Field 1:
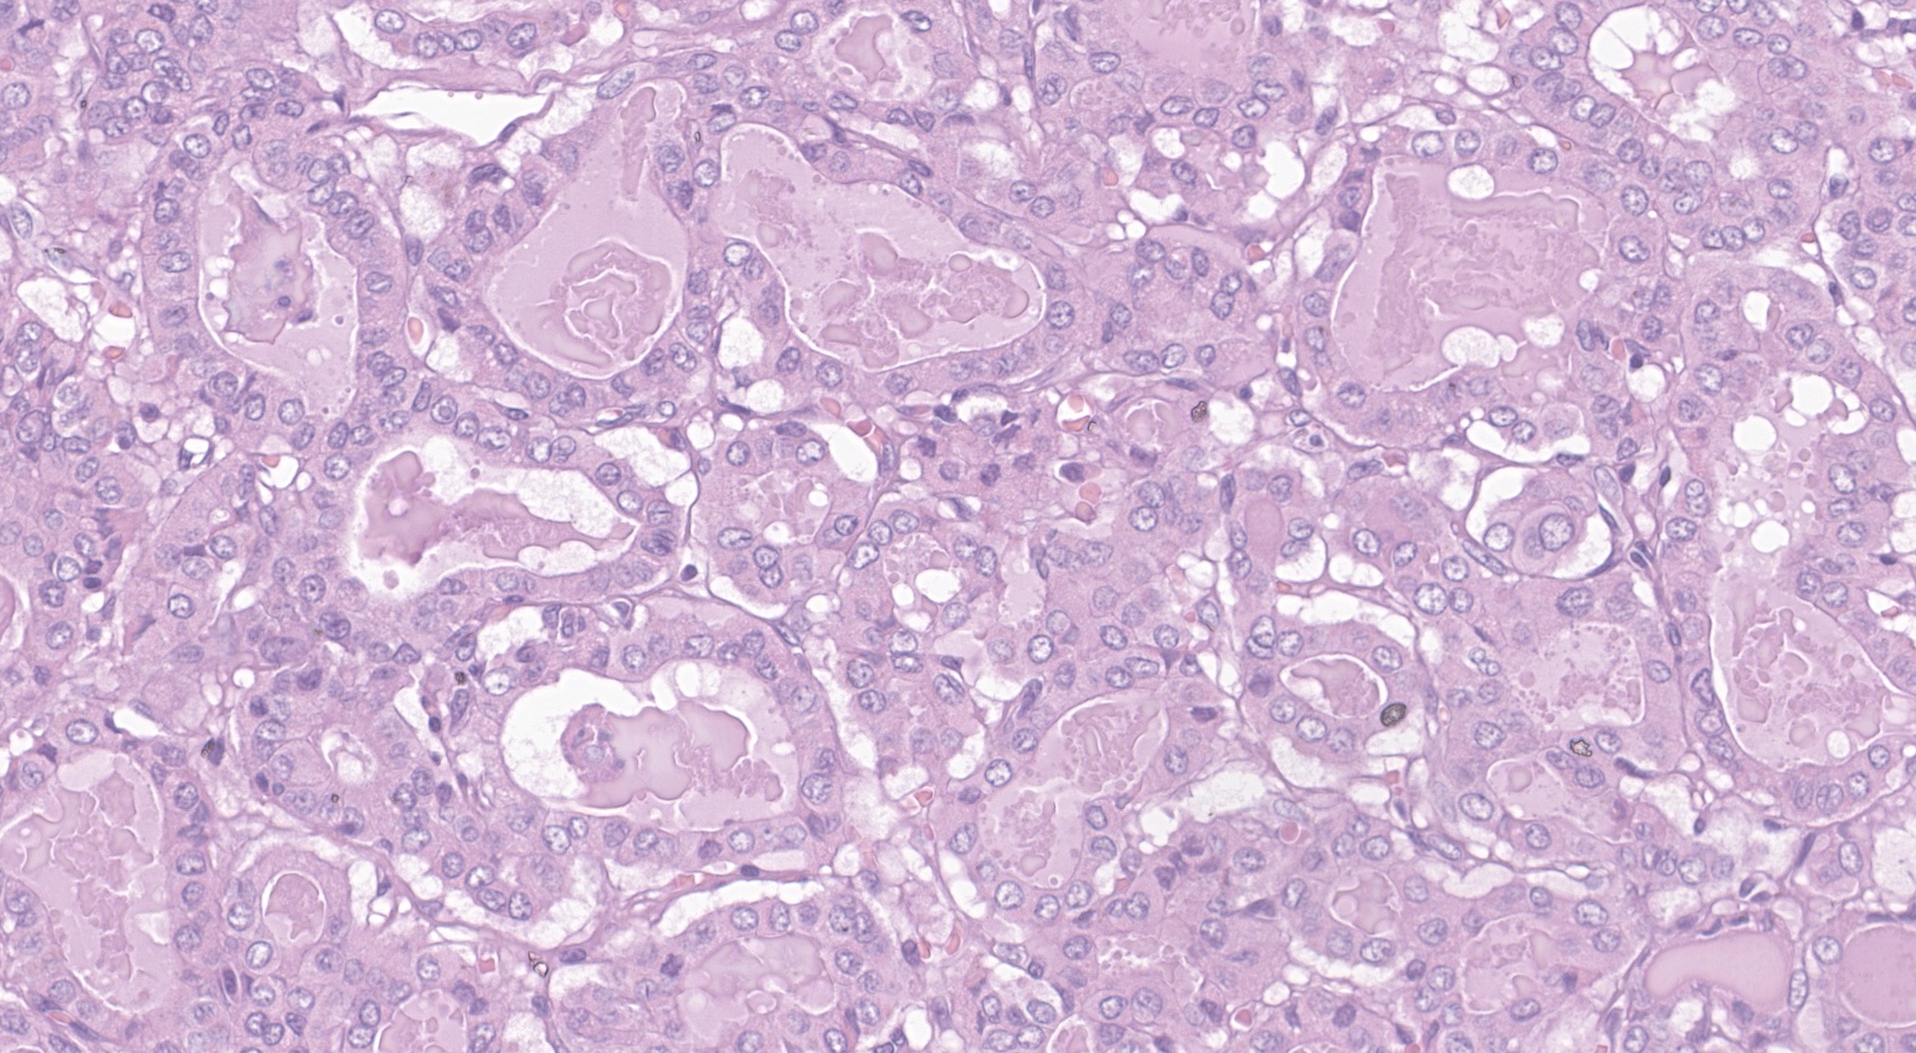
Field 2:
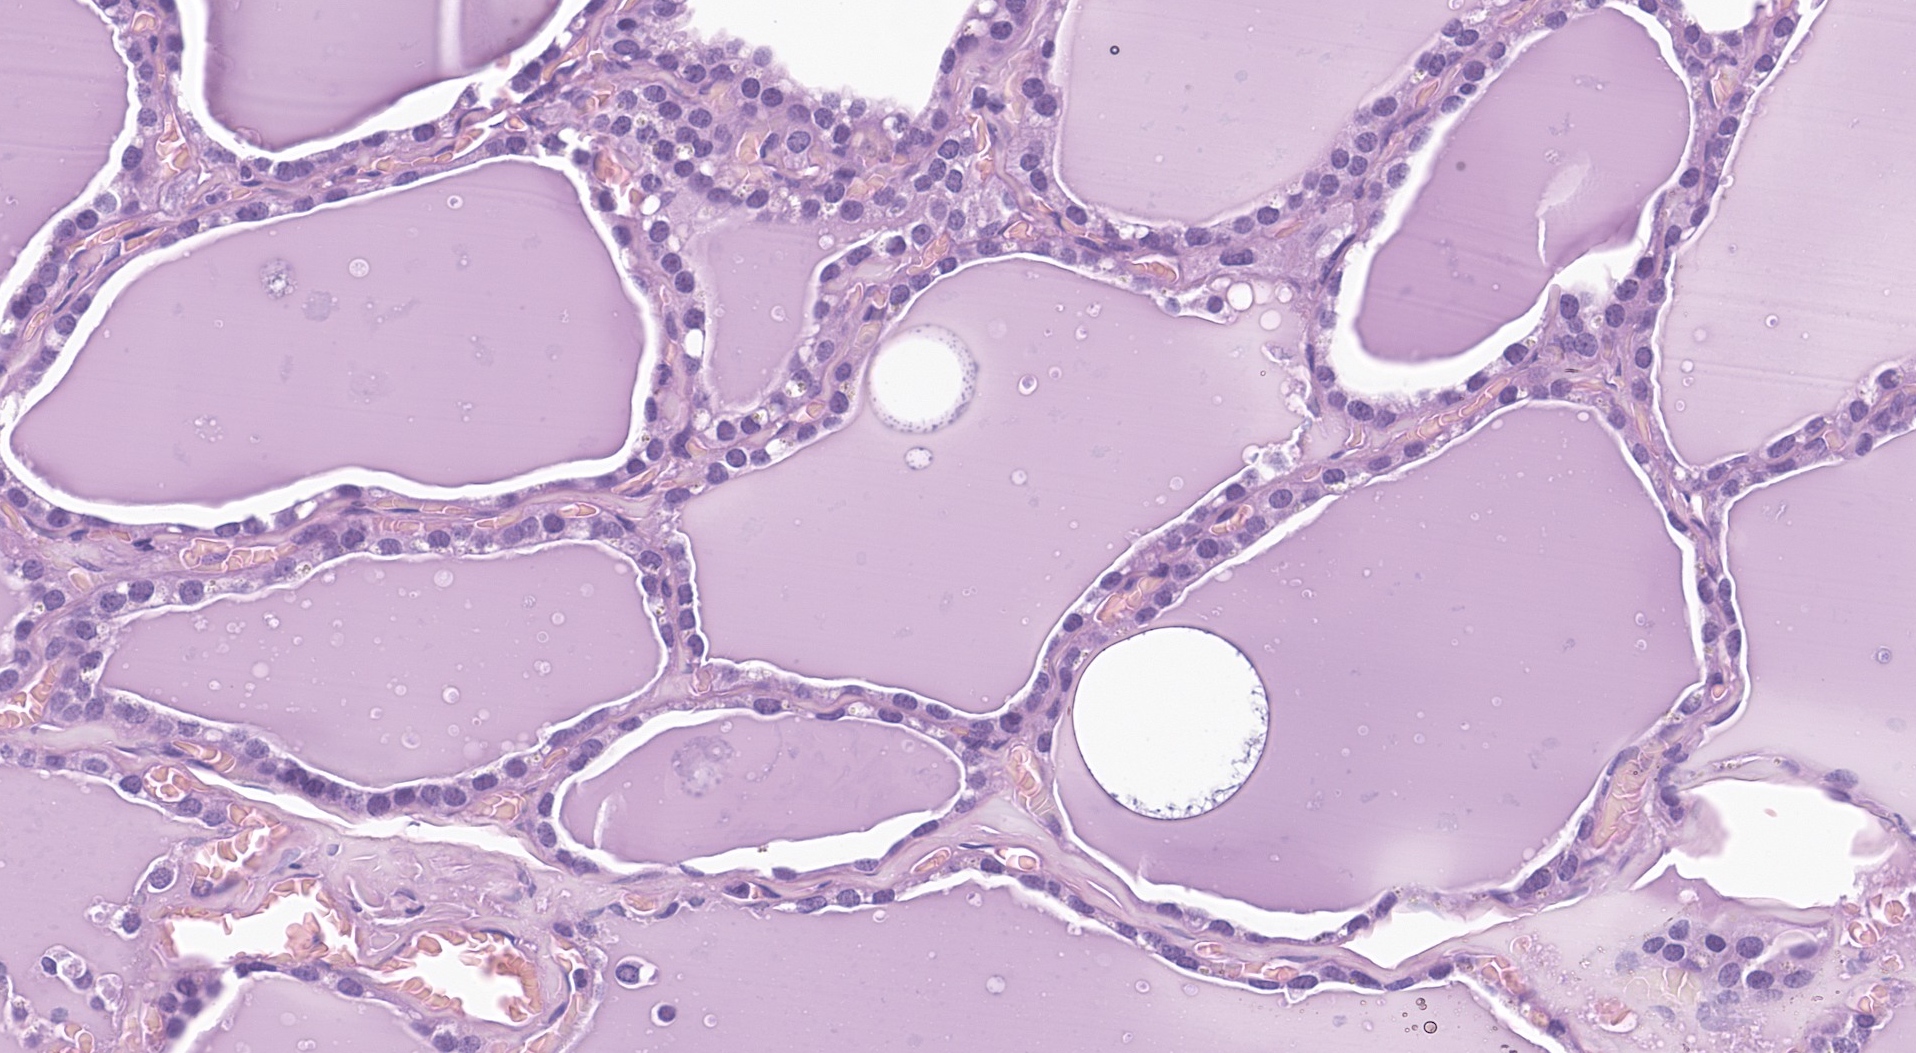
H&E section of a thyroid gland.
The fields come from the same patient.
Field 1: consistent with papillary carcinoma.
Field 2: no sign of papillary carcinoma.